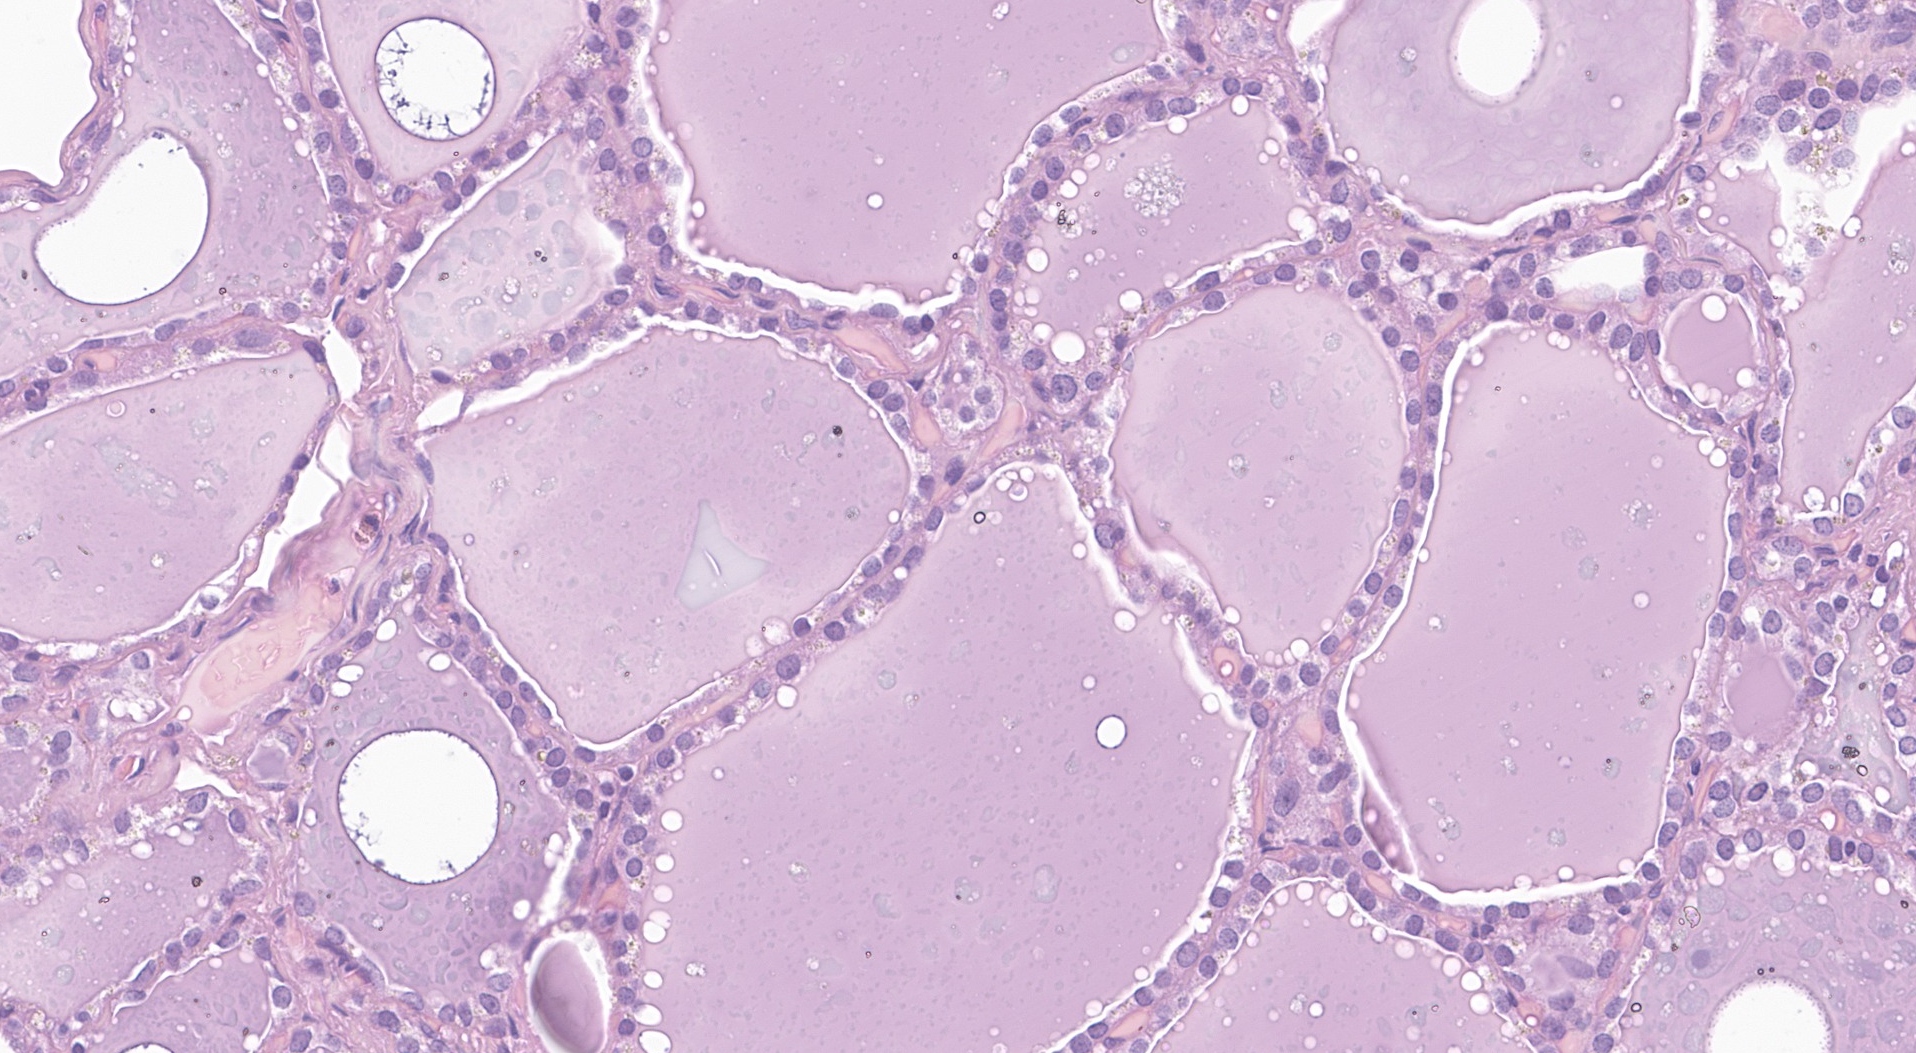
Histology of the thyroid, H&E, 40x.
Features of papillary thyroid carcinoma are not seen.